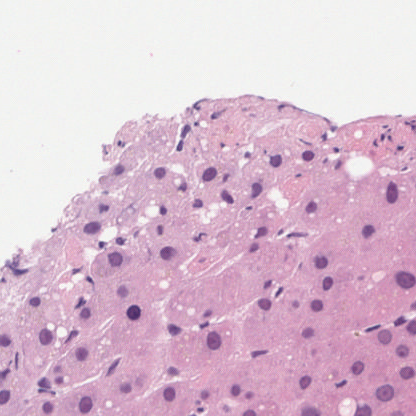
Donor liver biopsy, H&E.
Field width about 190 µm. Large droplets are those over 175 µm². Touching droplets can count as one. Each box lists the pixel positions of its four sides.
Fat droplets take up about 1.8% of the tissue in this field, only small droplets, about 30 in all.